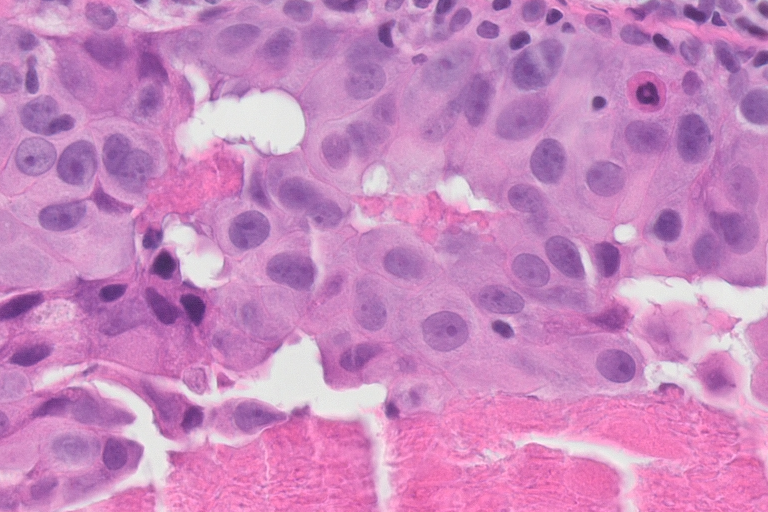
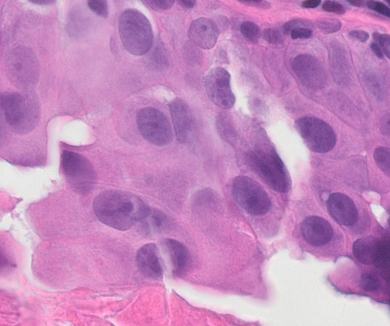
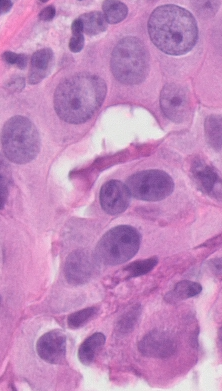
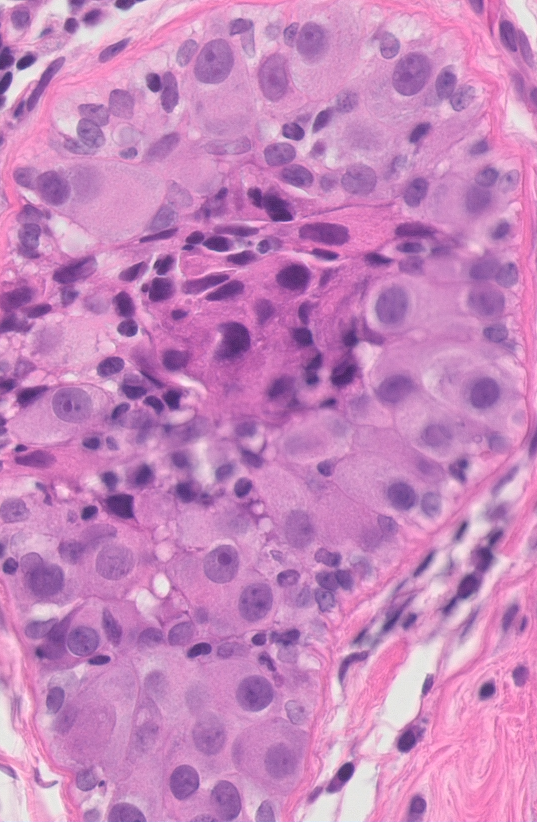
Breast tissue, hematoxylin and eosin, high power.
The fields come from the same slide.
This is ductal carcinoma in situ (DCIS), high grade.